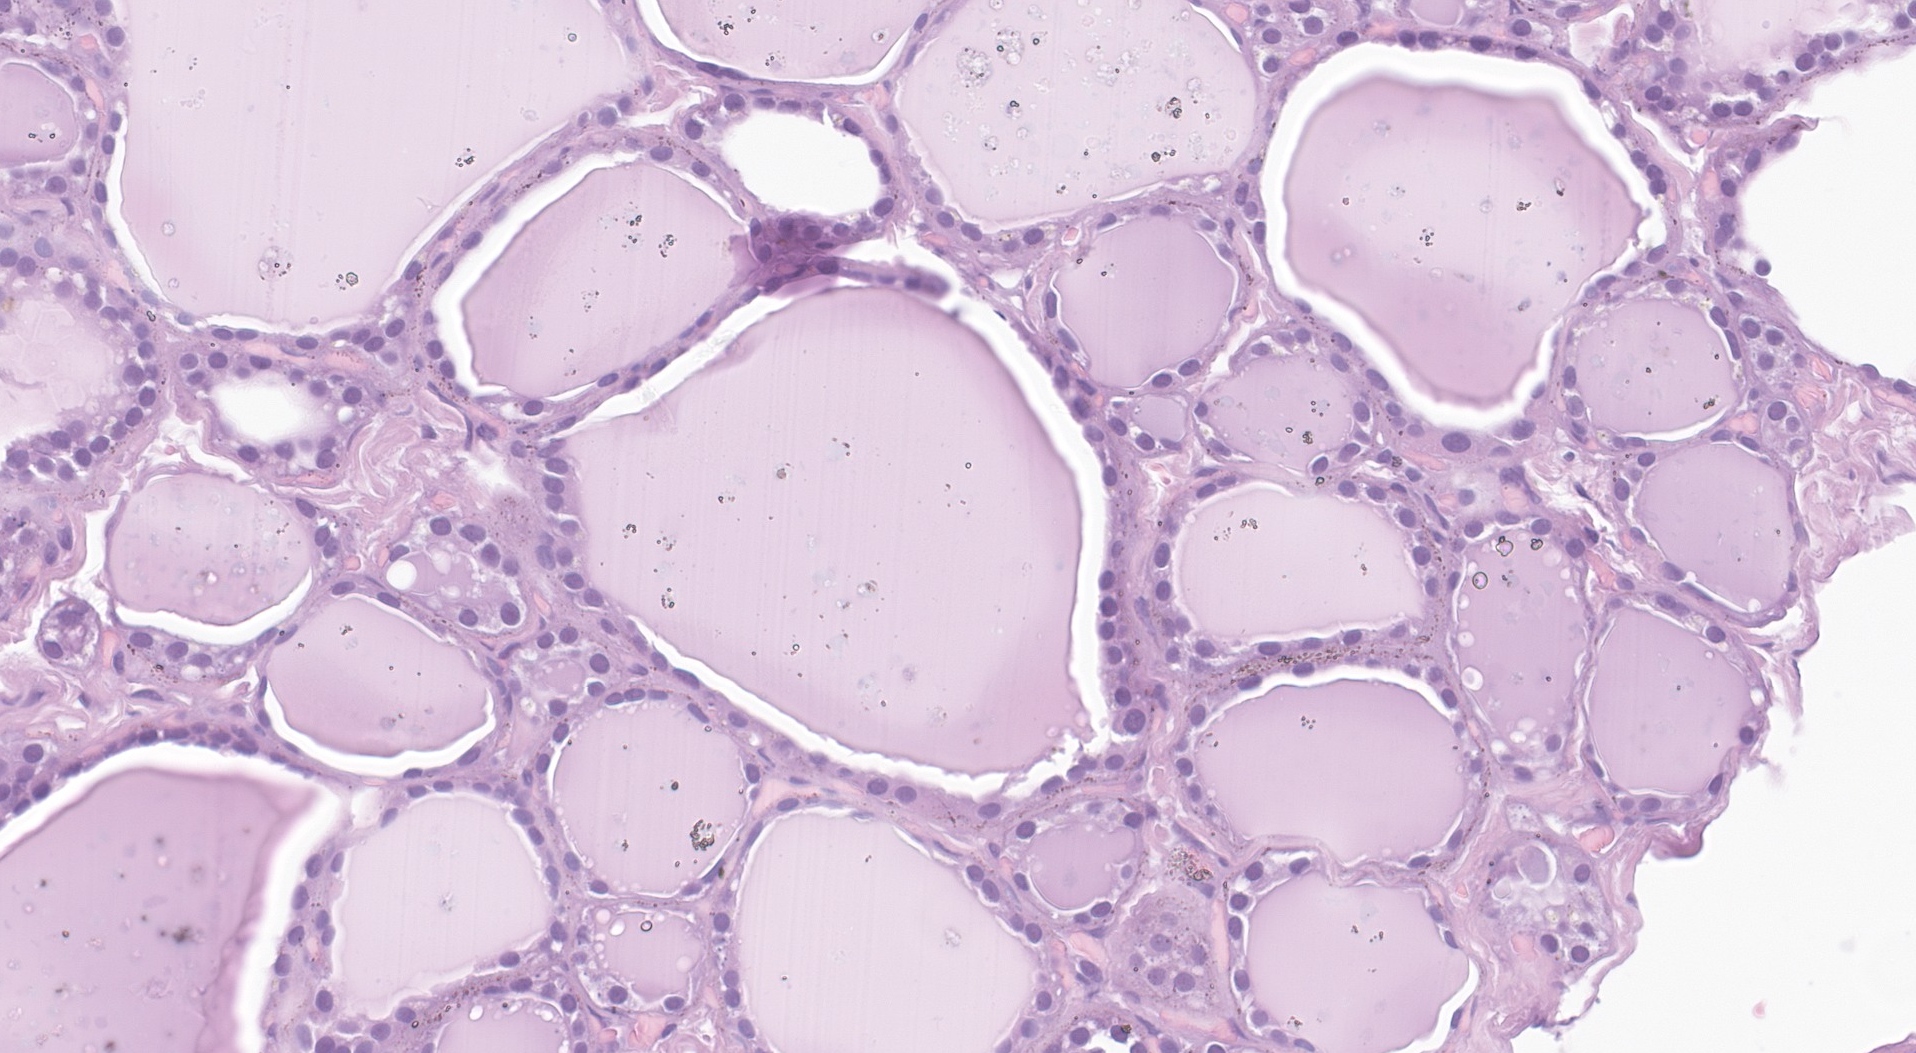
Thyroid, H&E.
Features of papillary thyroid carcinoma are not seen.